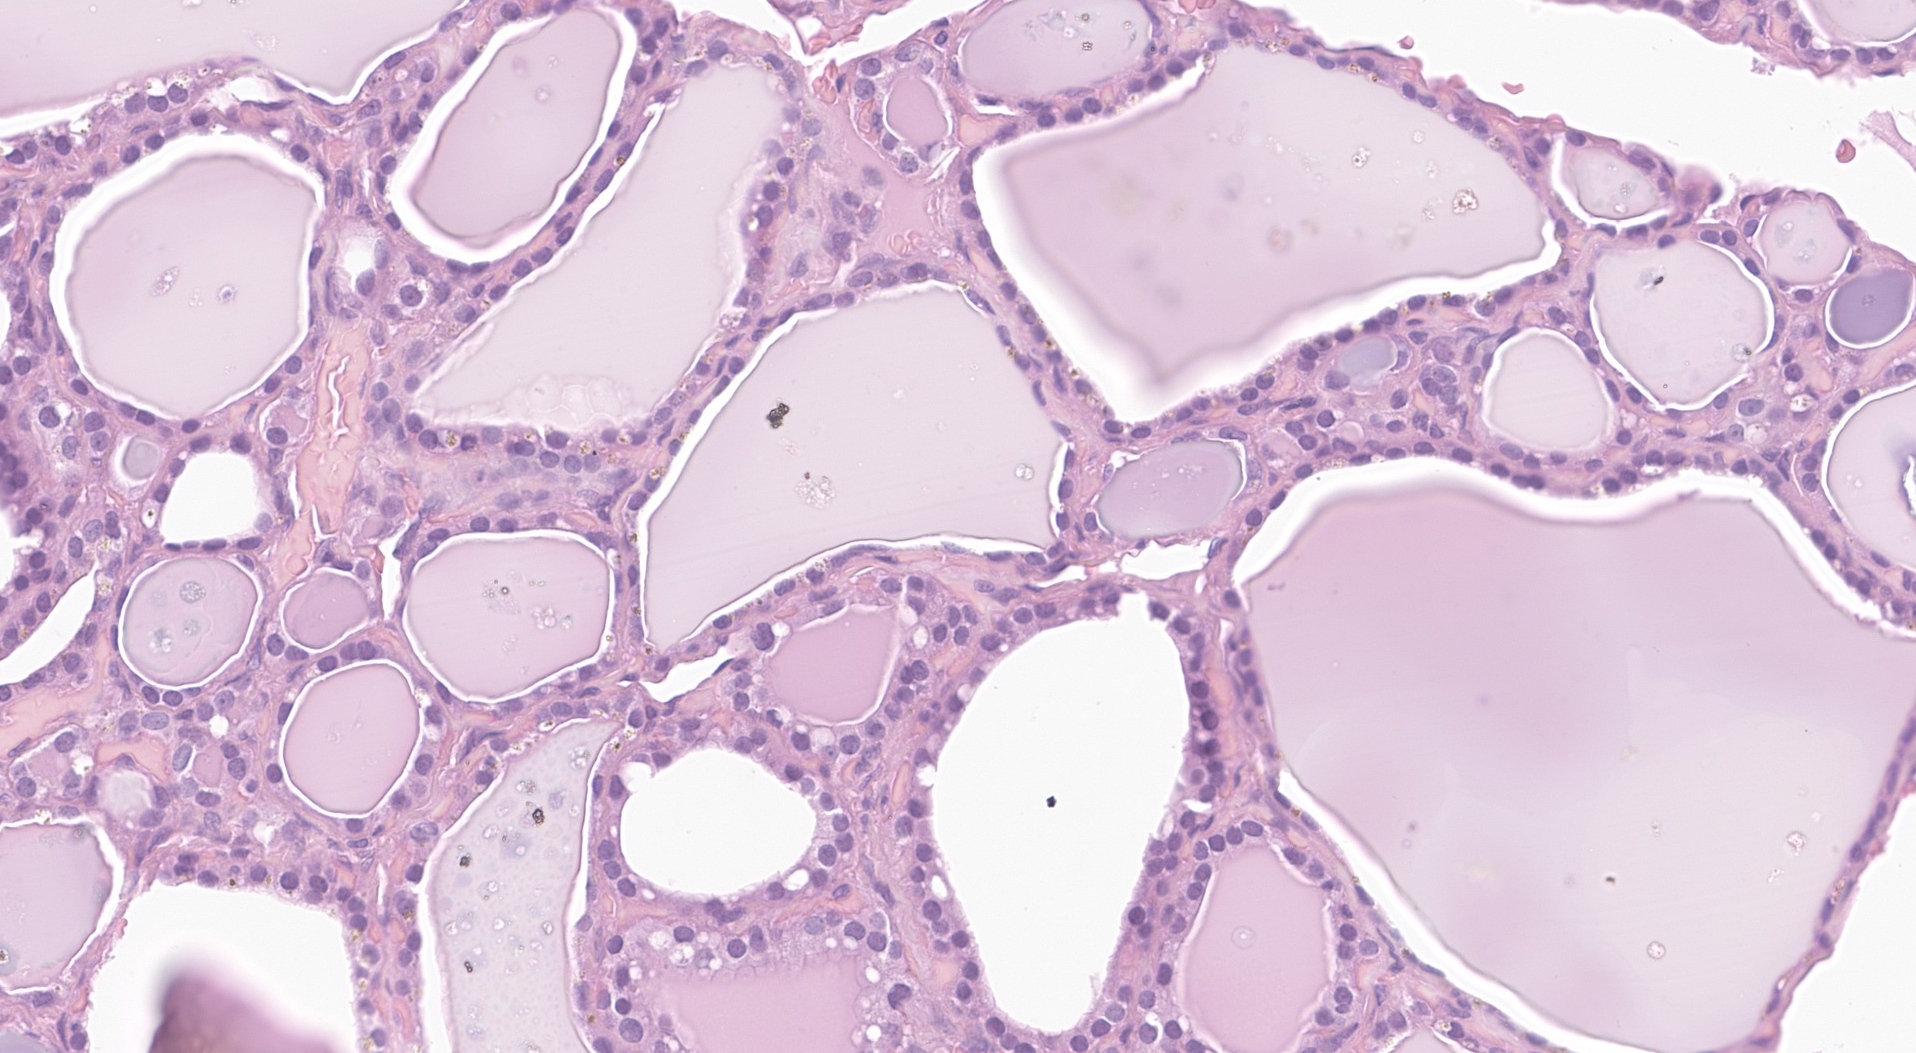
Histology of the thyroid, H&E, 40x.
Features of papillary thyroid carcinoma are not seen.